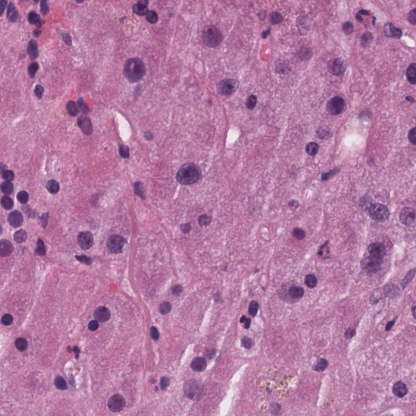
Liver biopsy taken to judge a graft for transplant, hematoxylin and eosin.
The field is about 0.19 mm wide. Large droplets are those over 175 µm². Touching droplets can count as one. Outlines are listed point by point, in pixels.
No fat droplets are marked in this field.